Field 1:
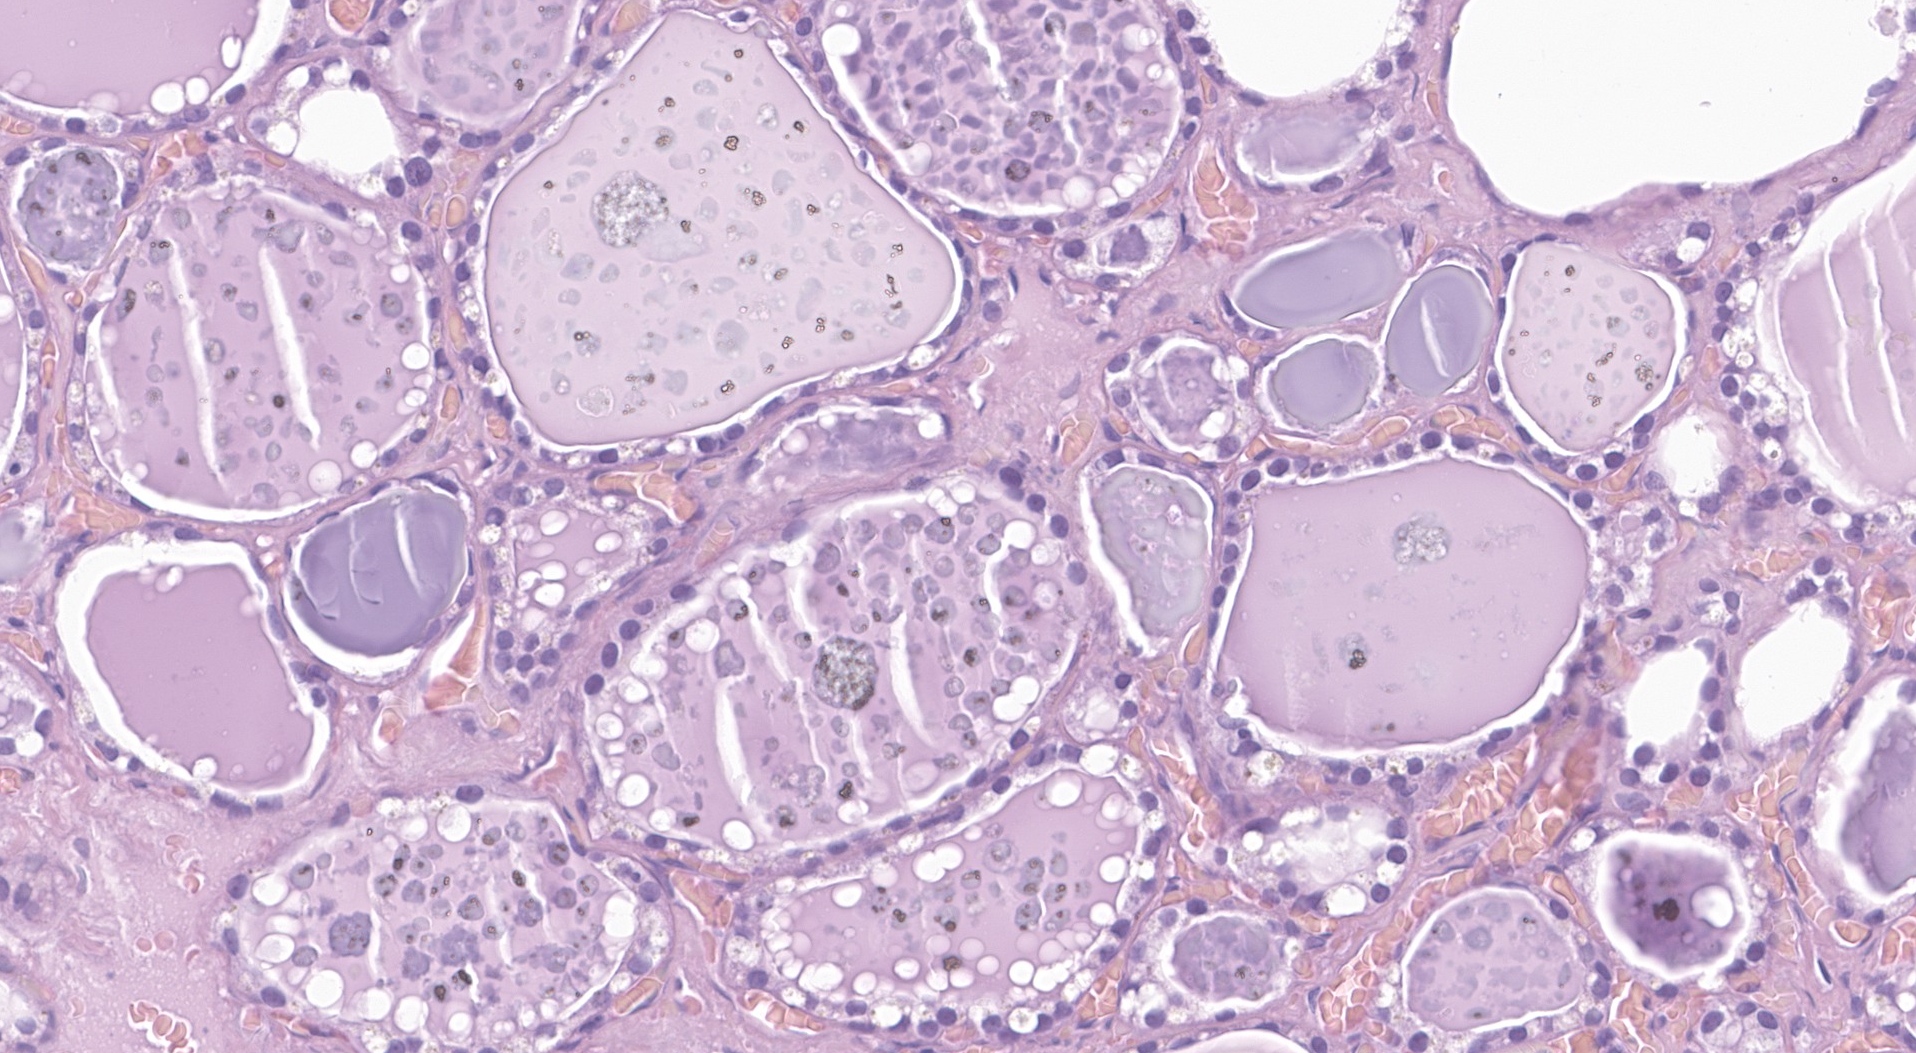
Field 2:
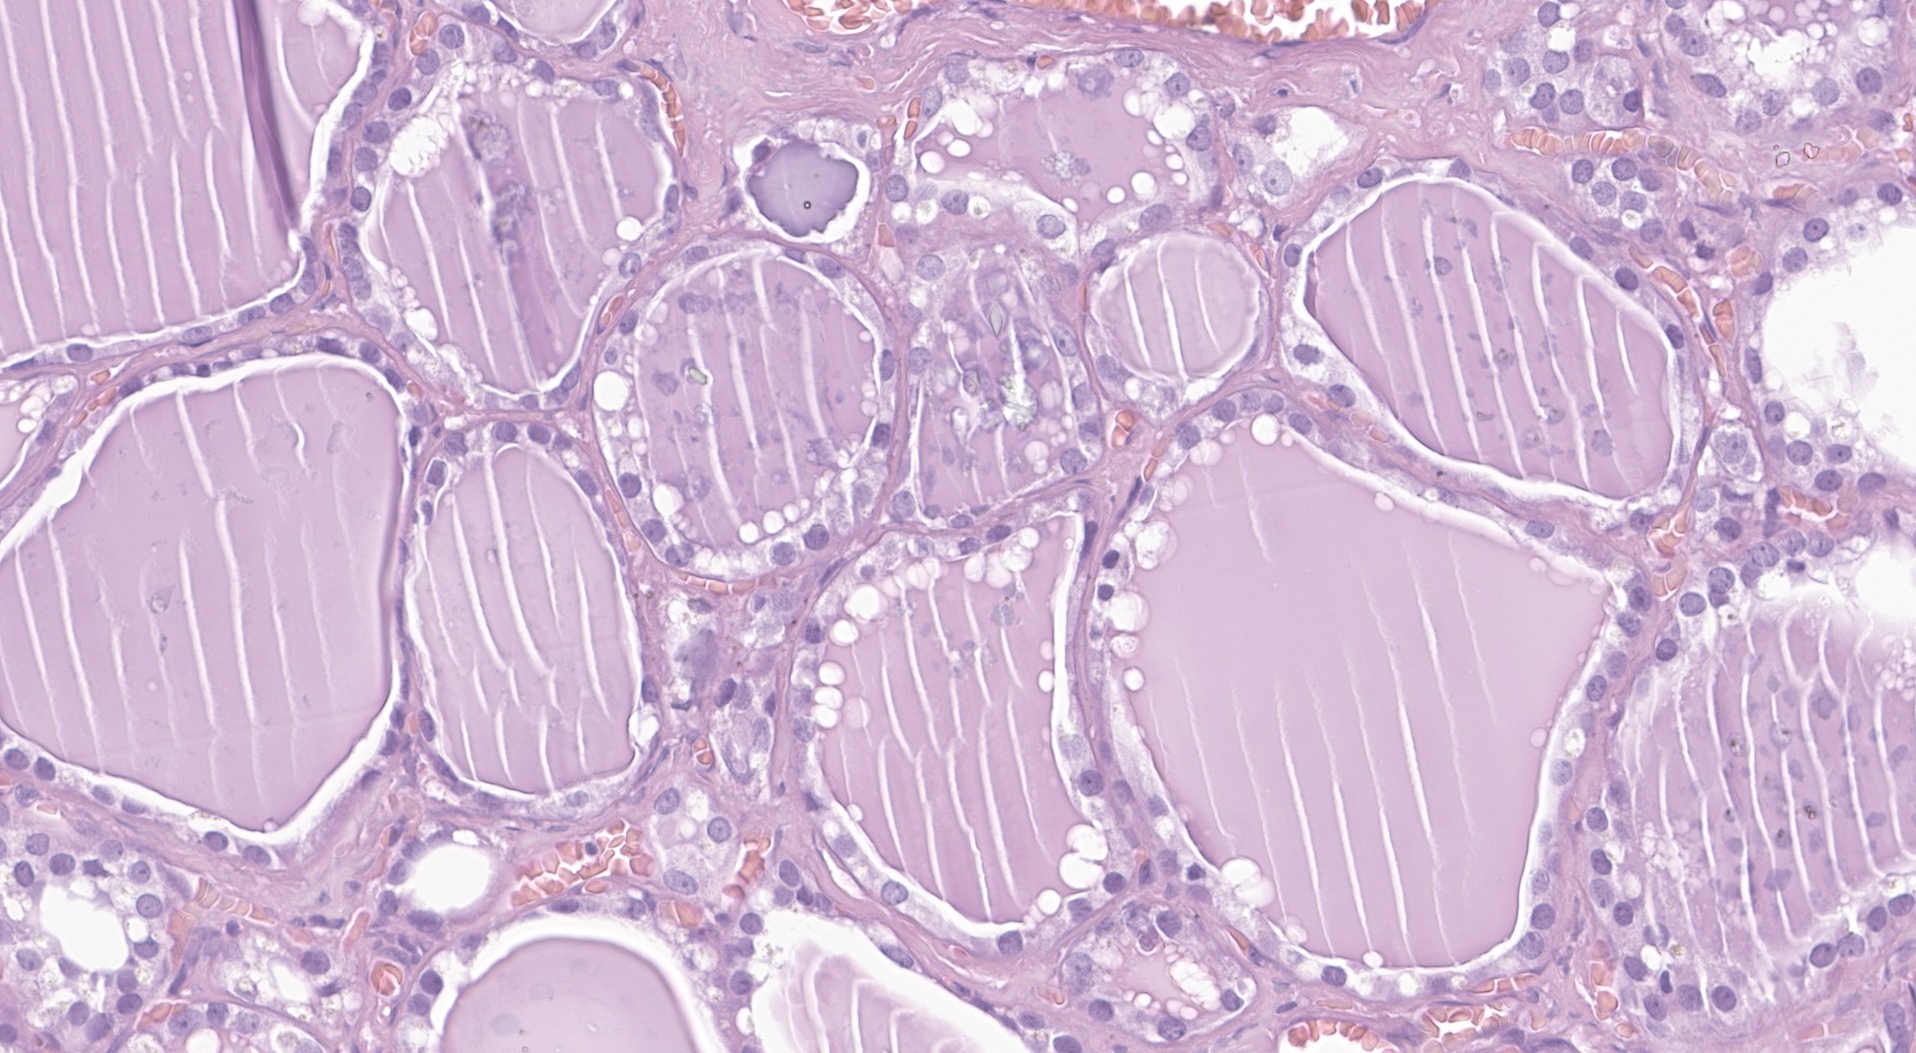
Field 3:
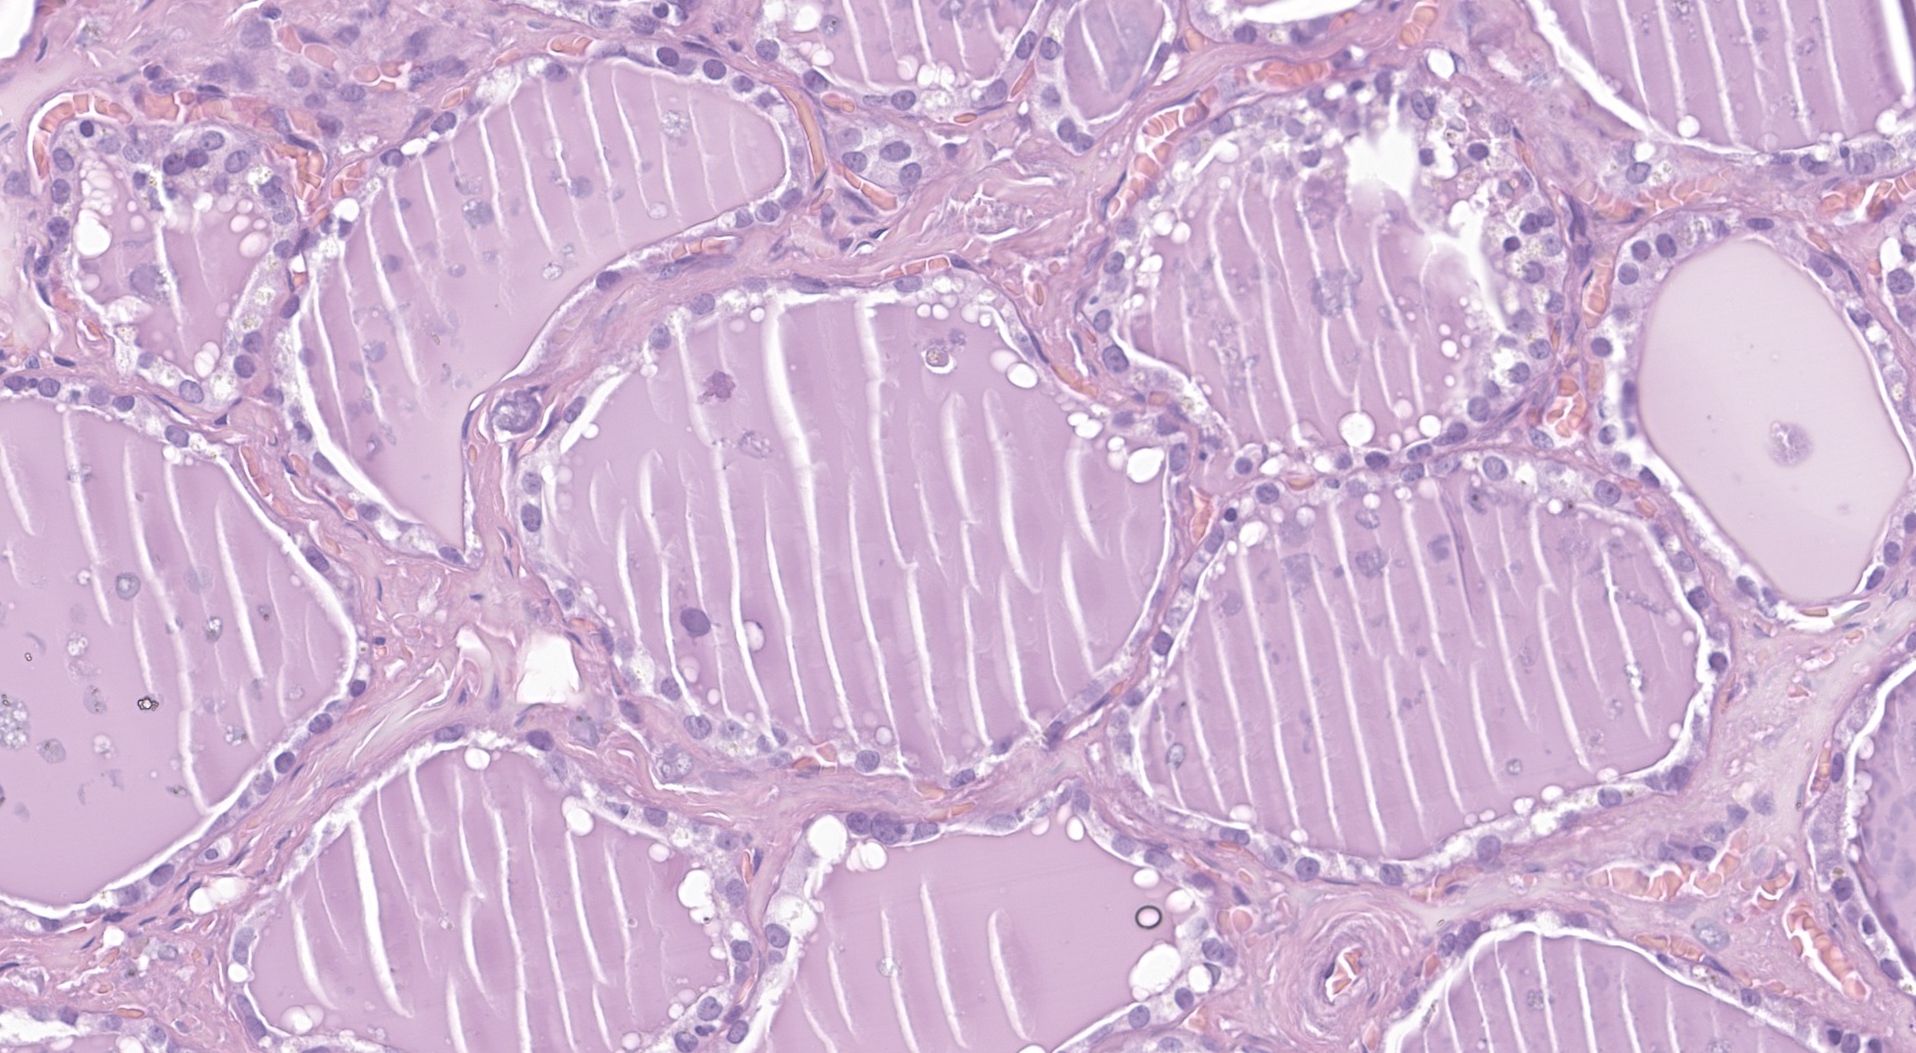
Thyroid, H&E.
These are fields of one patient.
Field 1: no features of papillary thyroid carcinoma.
Field 2: no features of papillary thyroid carcinoma.
Field 3: no features of papillary thyroid carcinoma.